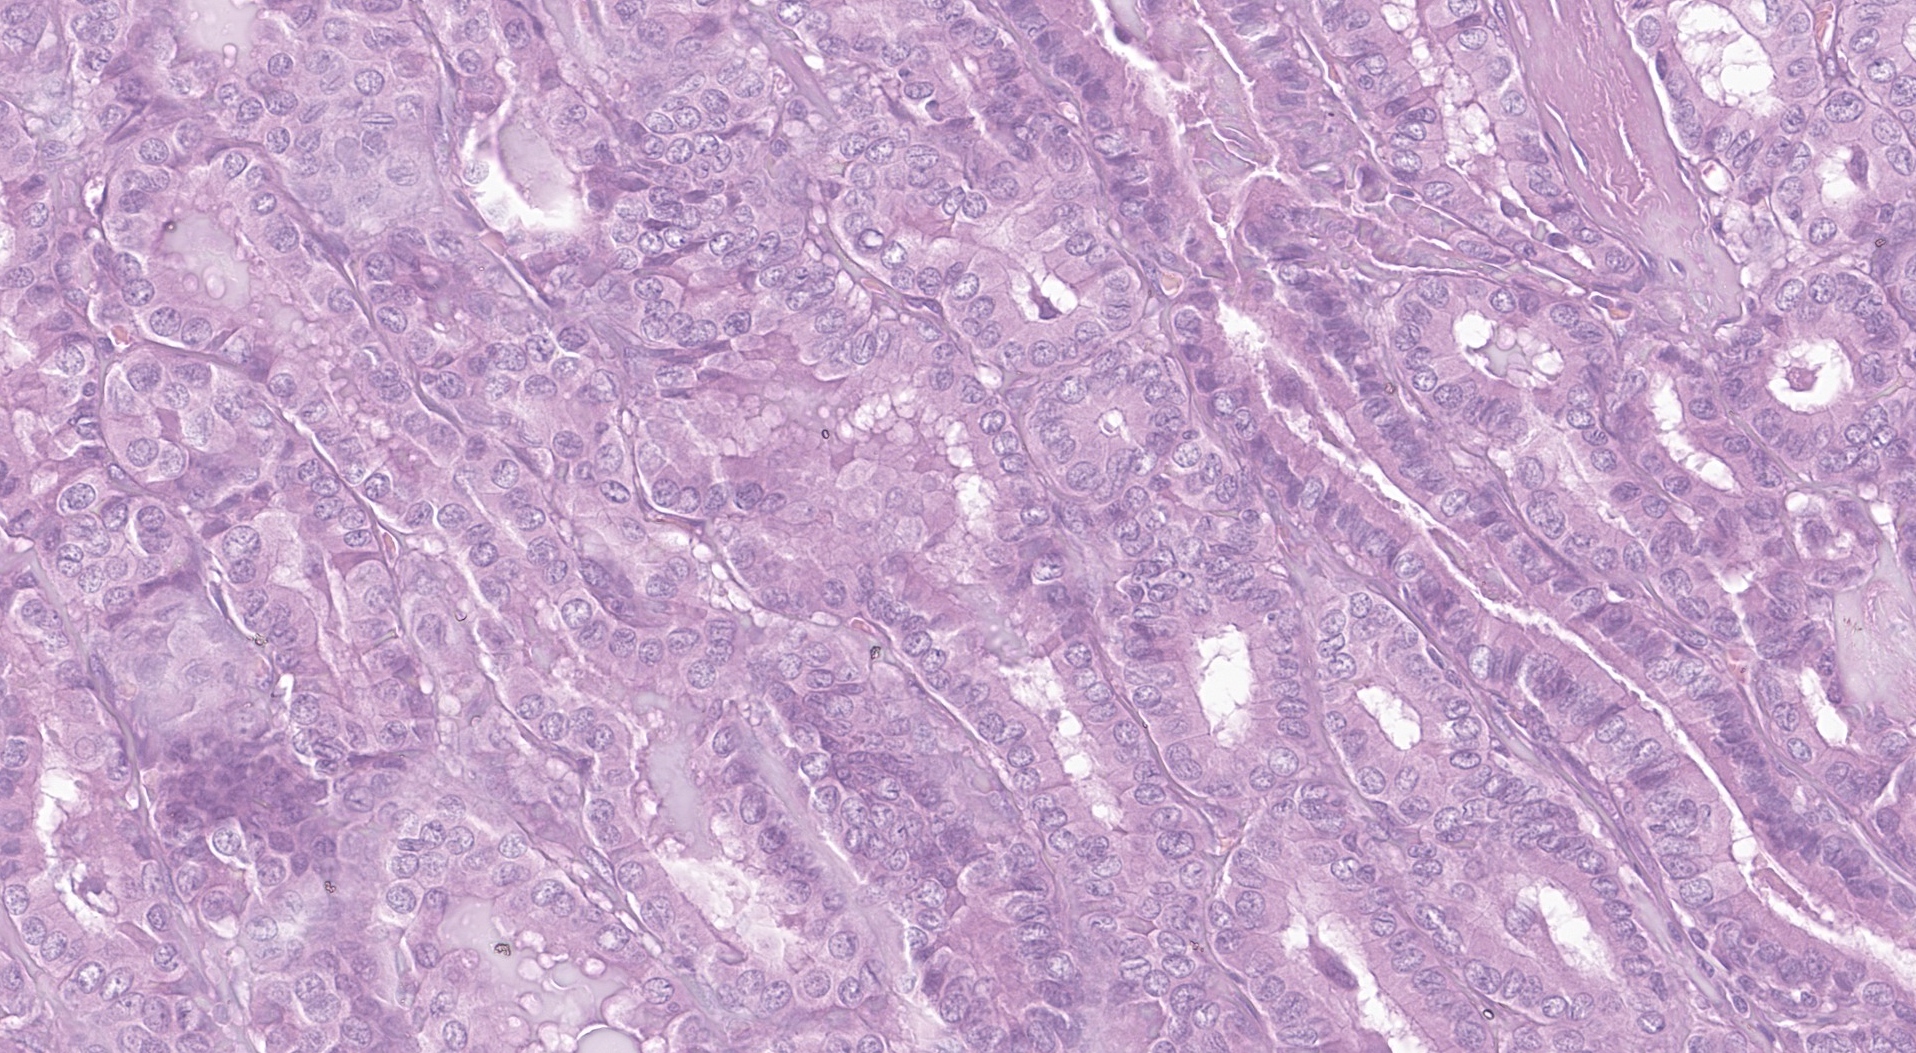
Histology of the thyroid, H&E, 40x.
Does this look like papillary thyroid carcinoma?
Yes. The appearance is that of papillary thyroid carcinoma.